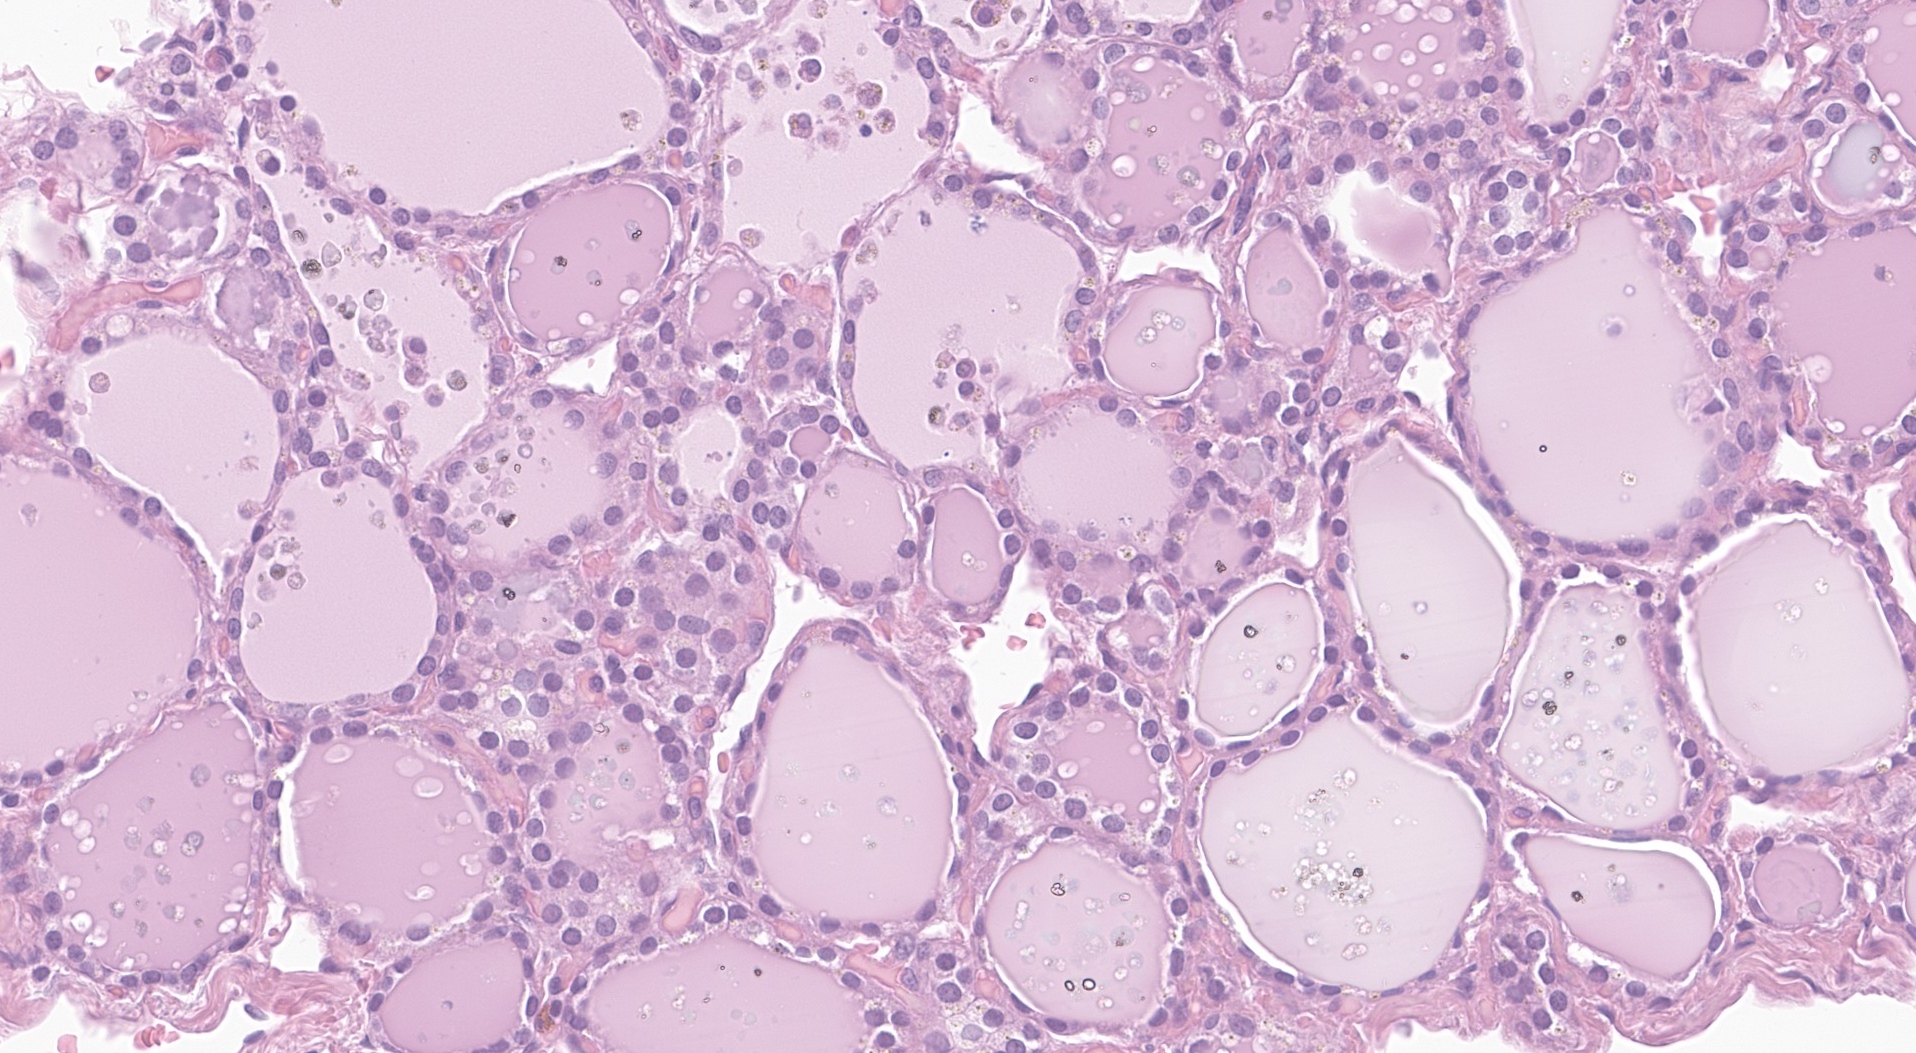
Thyroid tissue, hematoxylin and eosin, high power.
There are no features of papillary thyroid carcinoma.